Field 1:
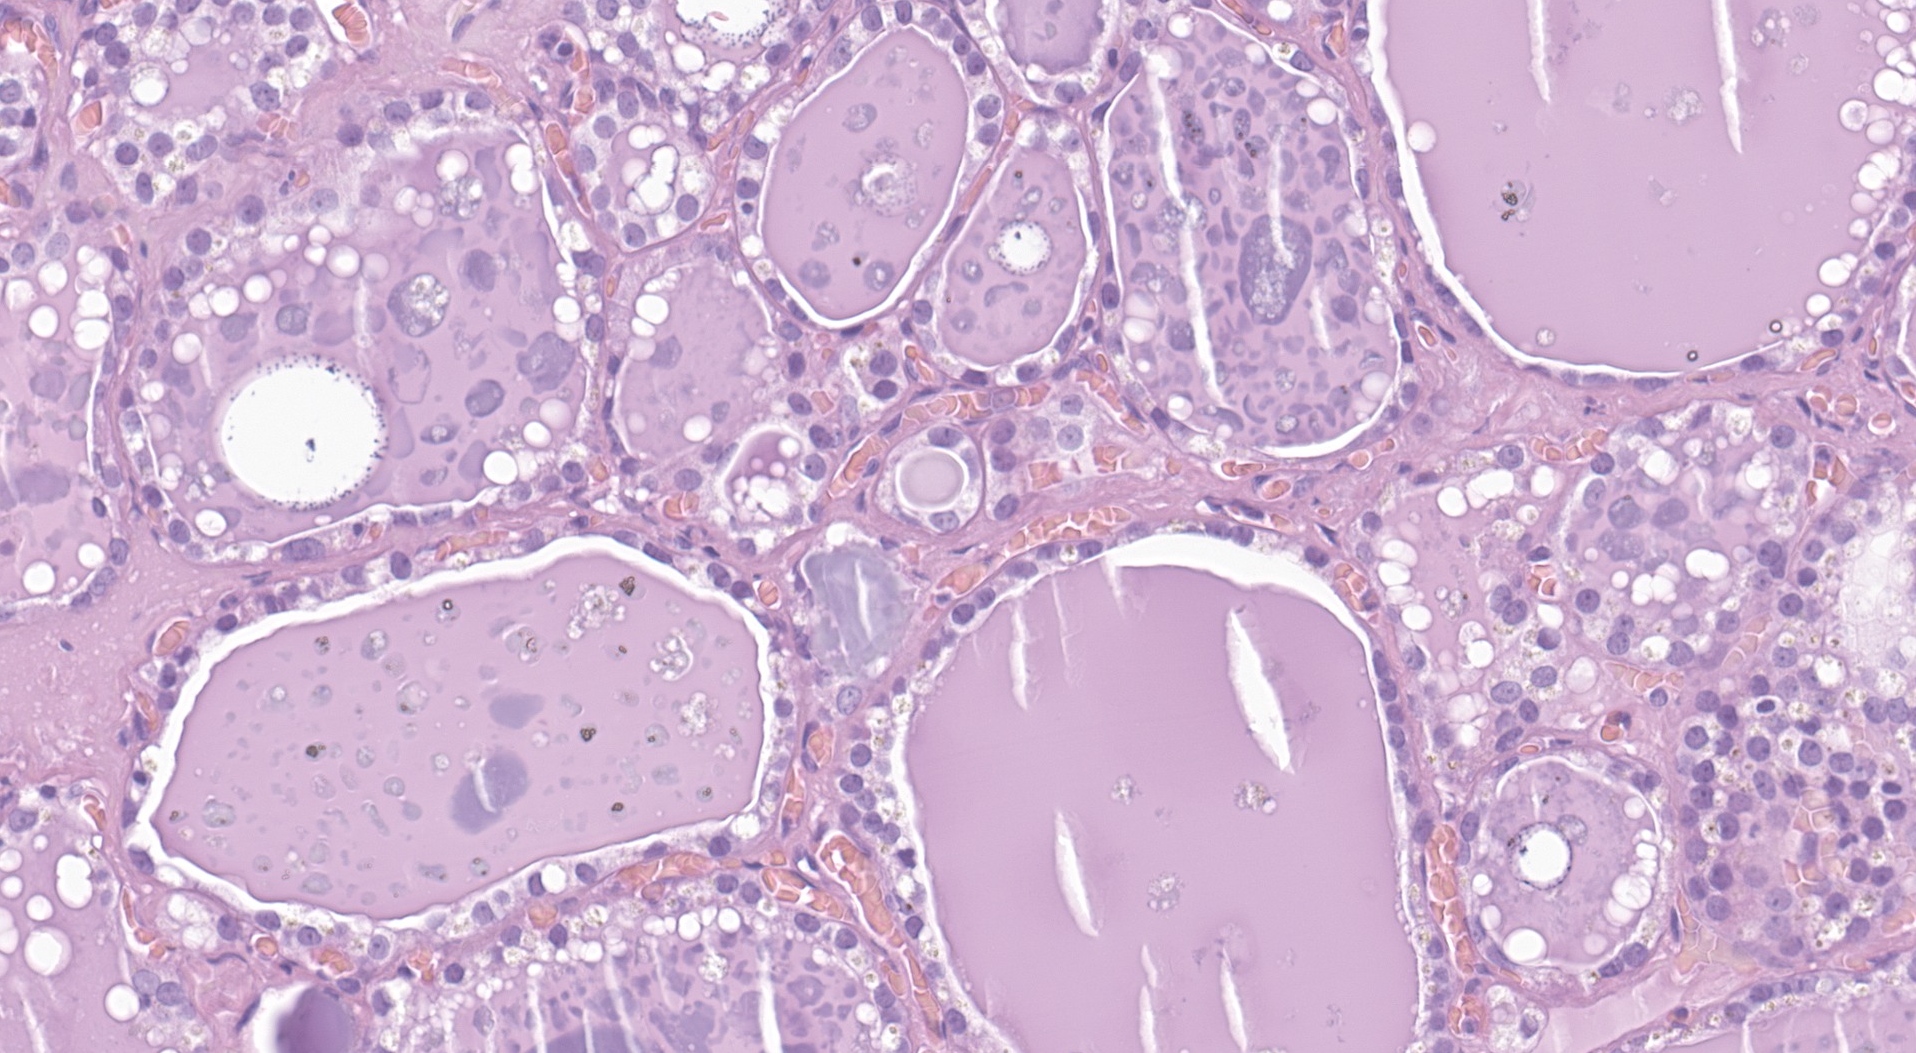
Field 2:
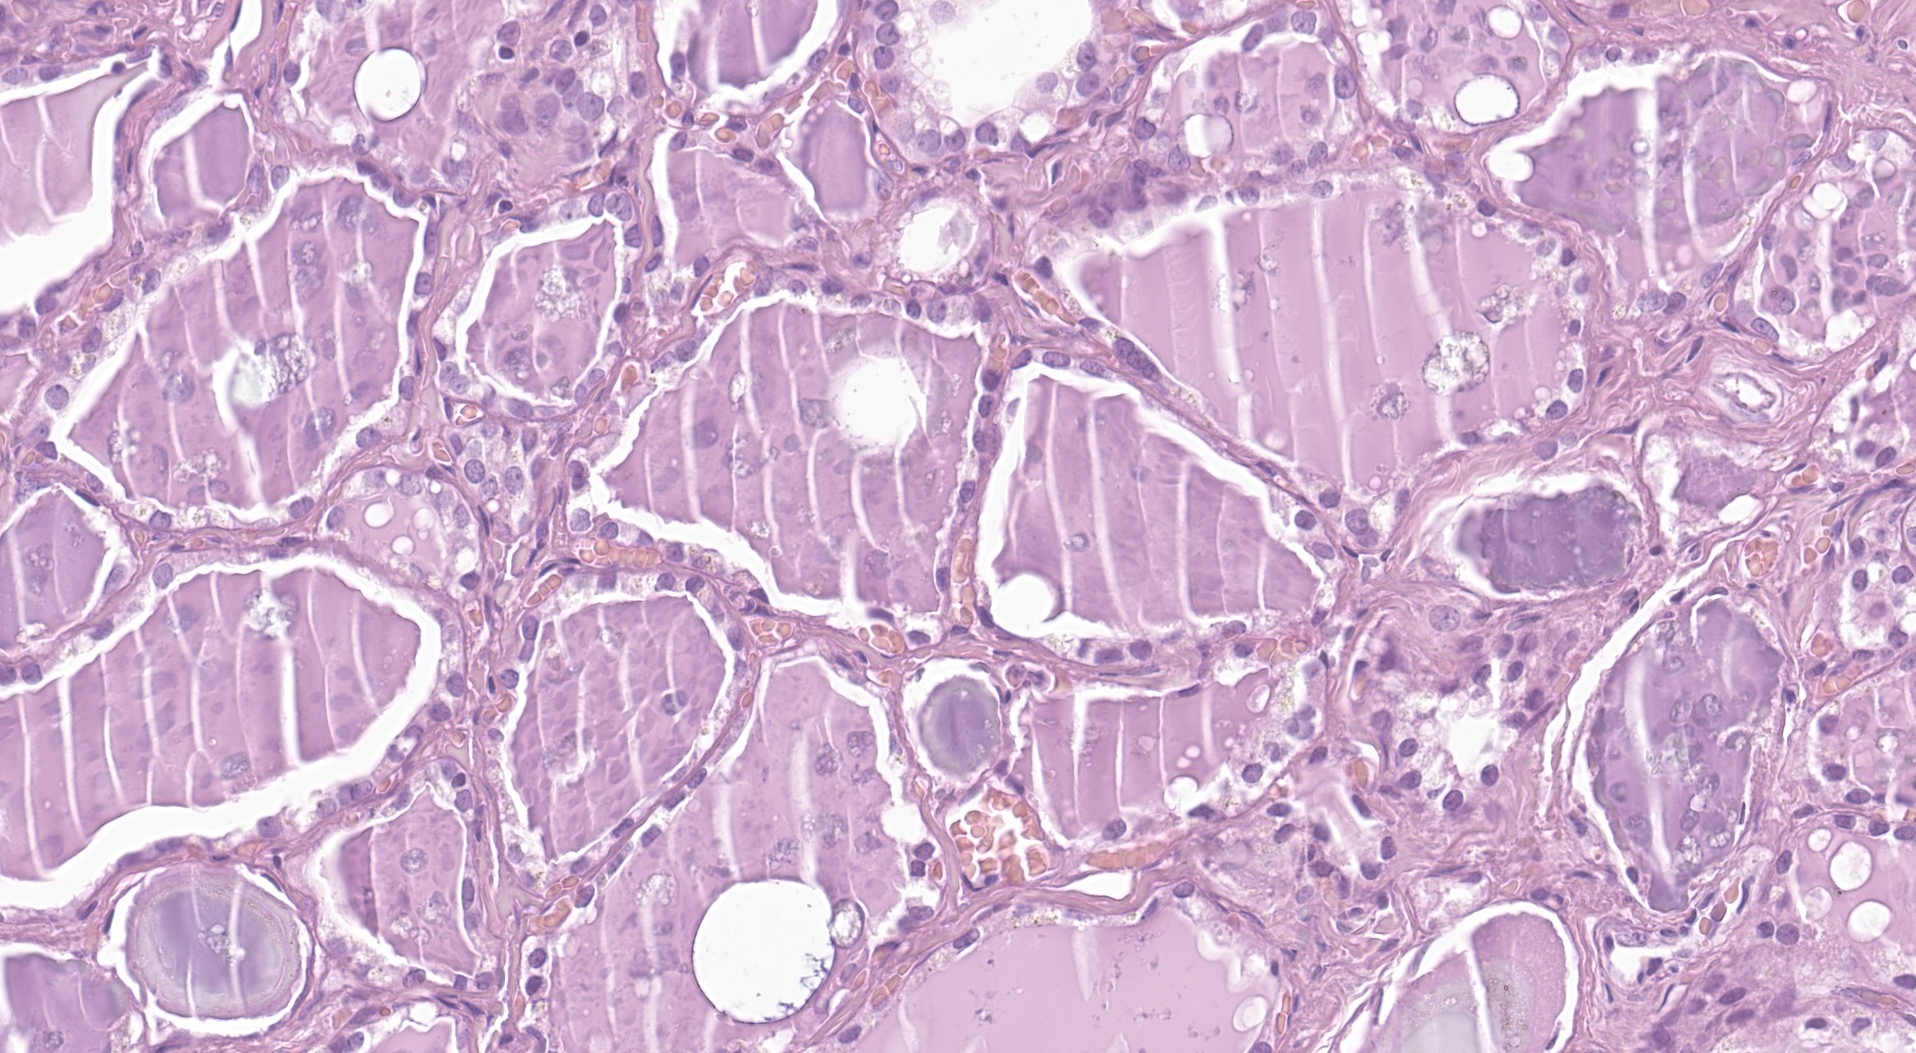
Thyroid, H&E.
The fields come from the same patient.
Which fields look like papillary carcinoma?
None of them.